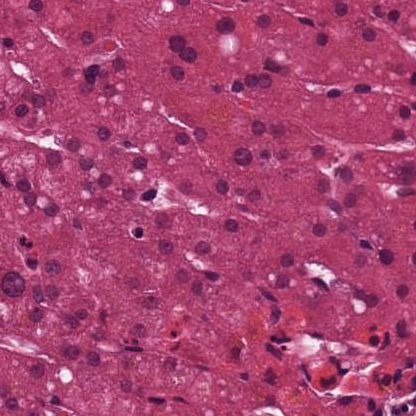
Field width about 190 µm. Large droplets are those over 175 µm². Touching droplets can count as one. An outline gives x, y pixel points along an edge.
H&E section of a liver graft biopsy.
Fat droplets take up about 1.3% of the tissue in this field, only small droplets, about 25 in all.